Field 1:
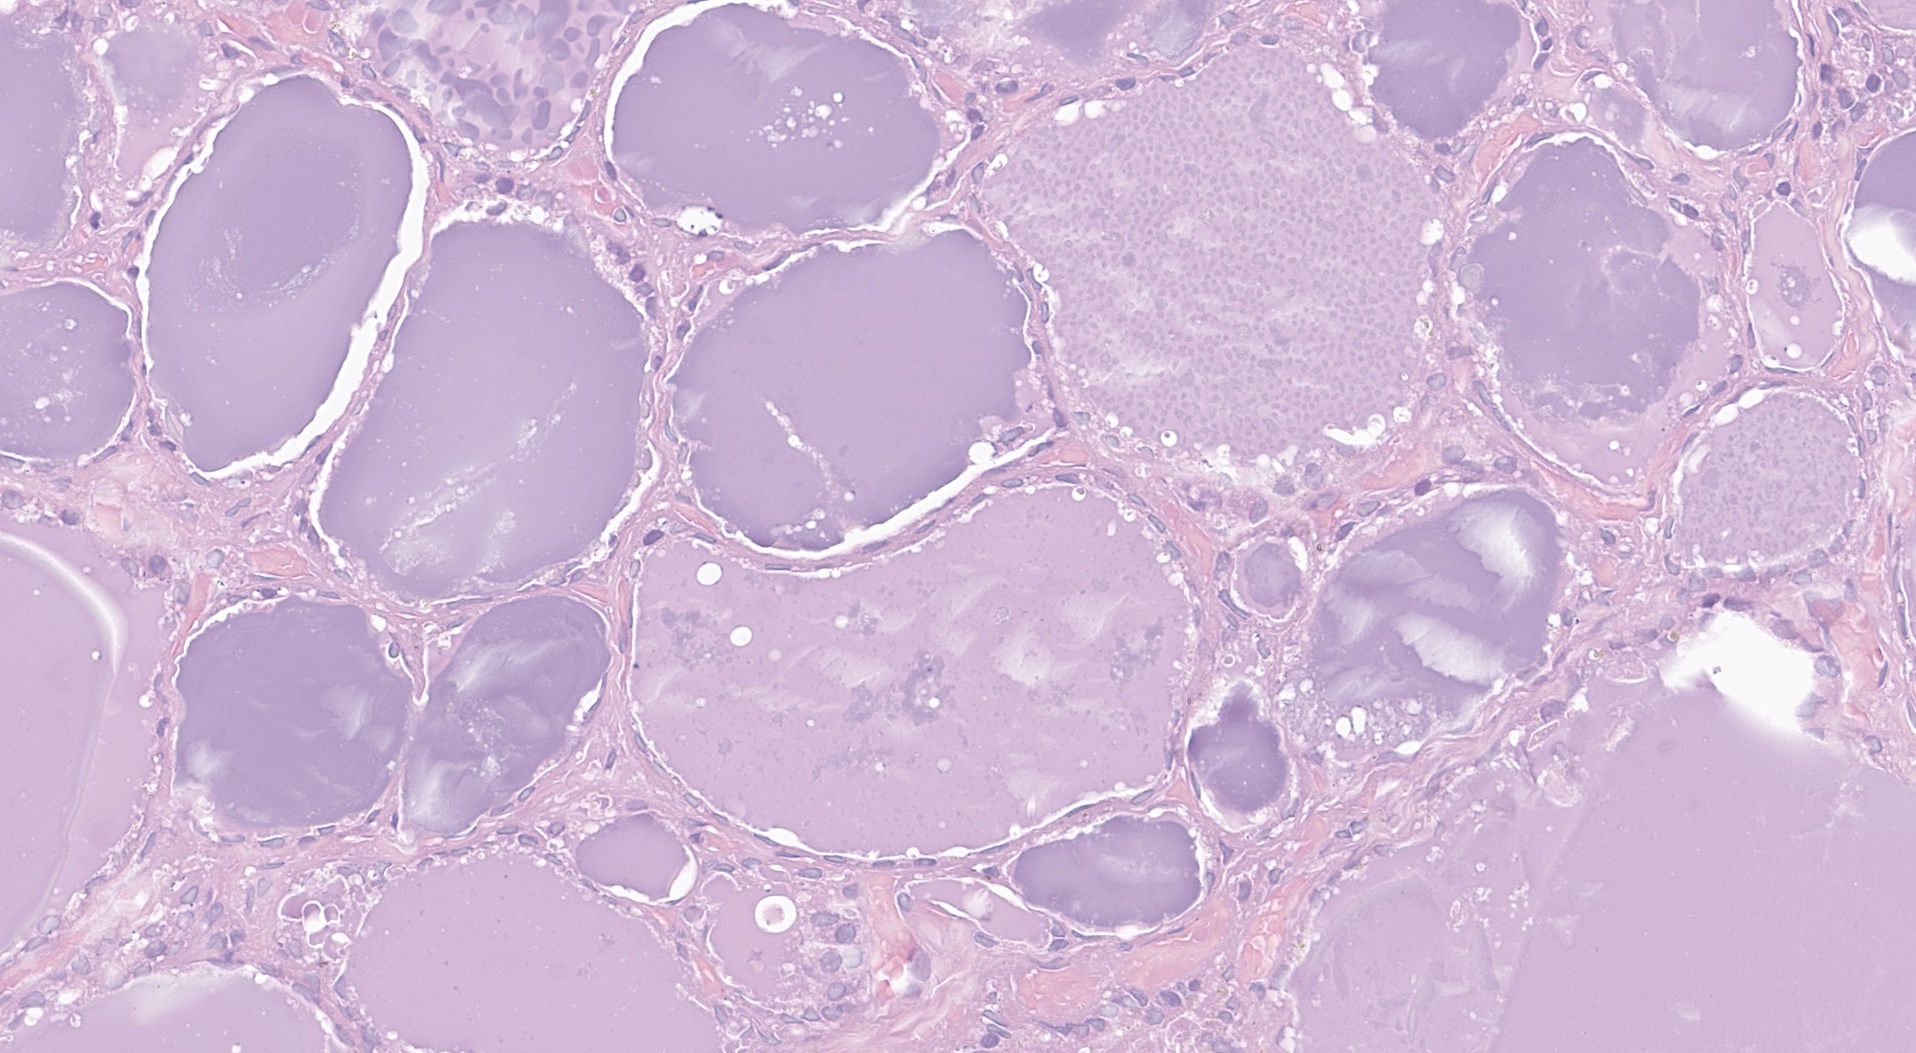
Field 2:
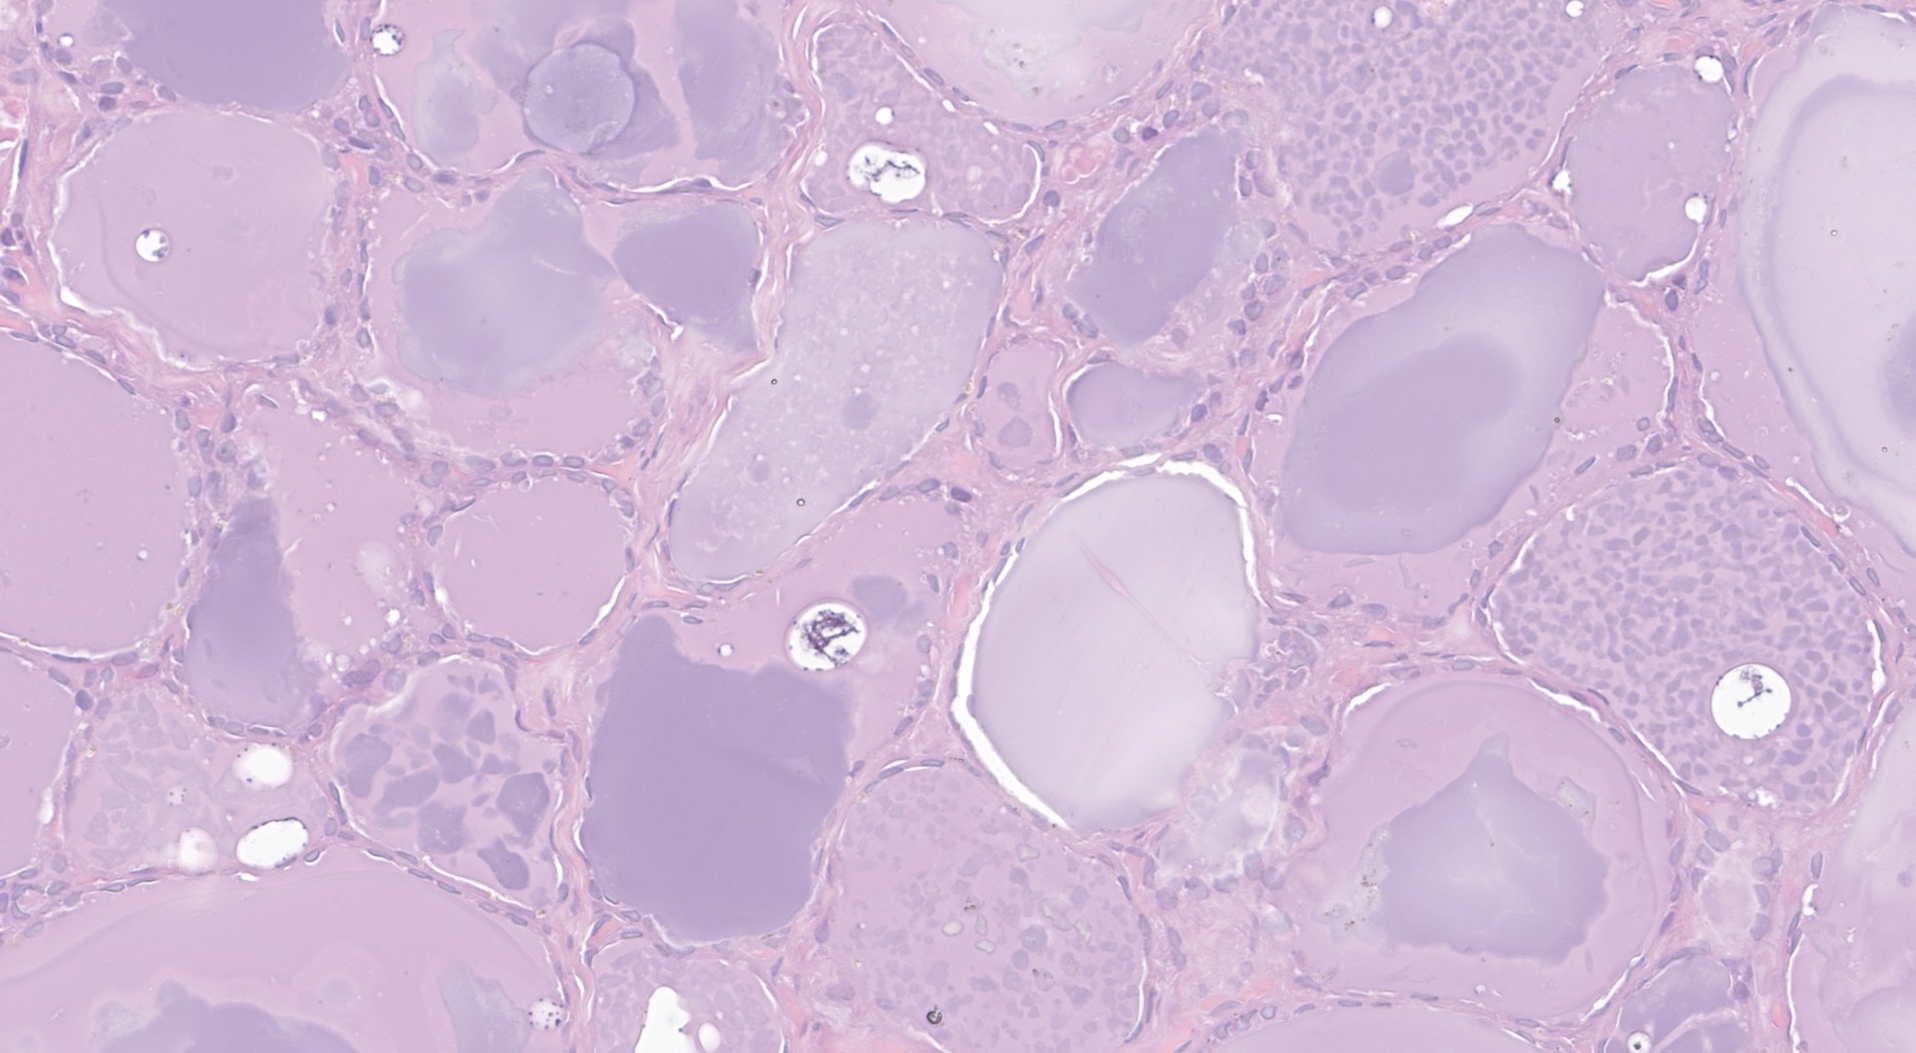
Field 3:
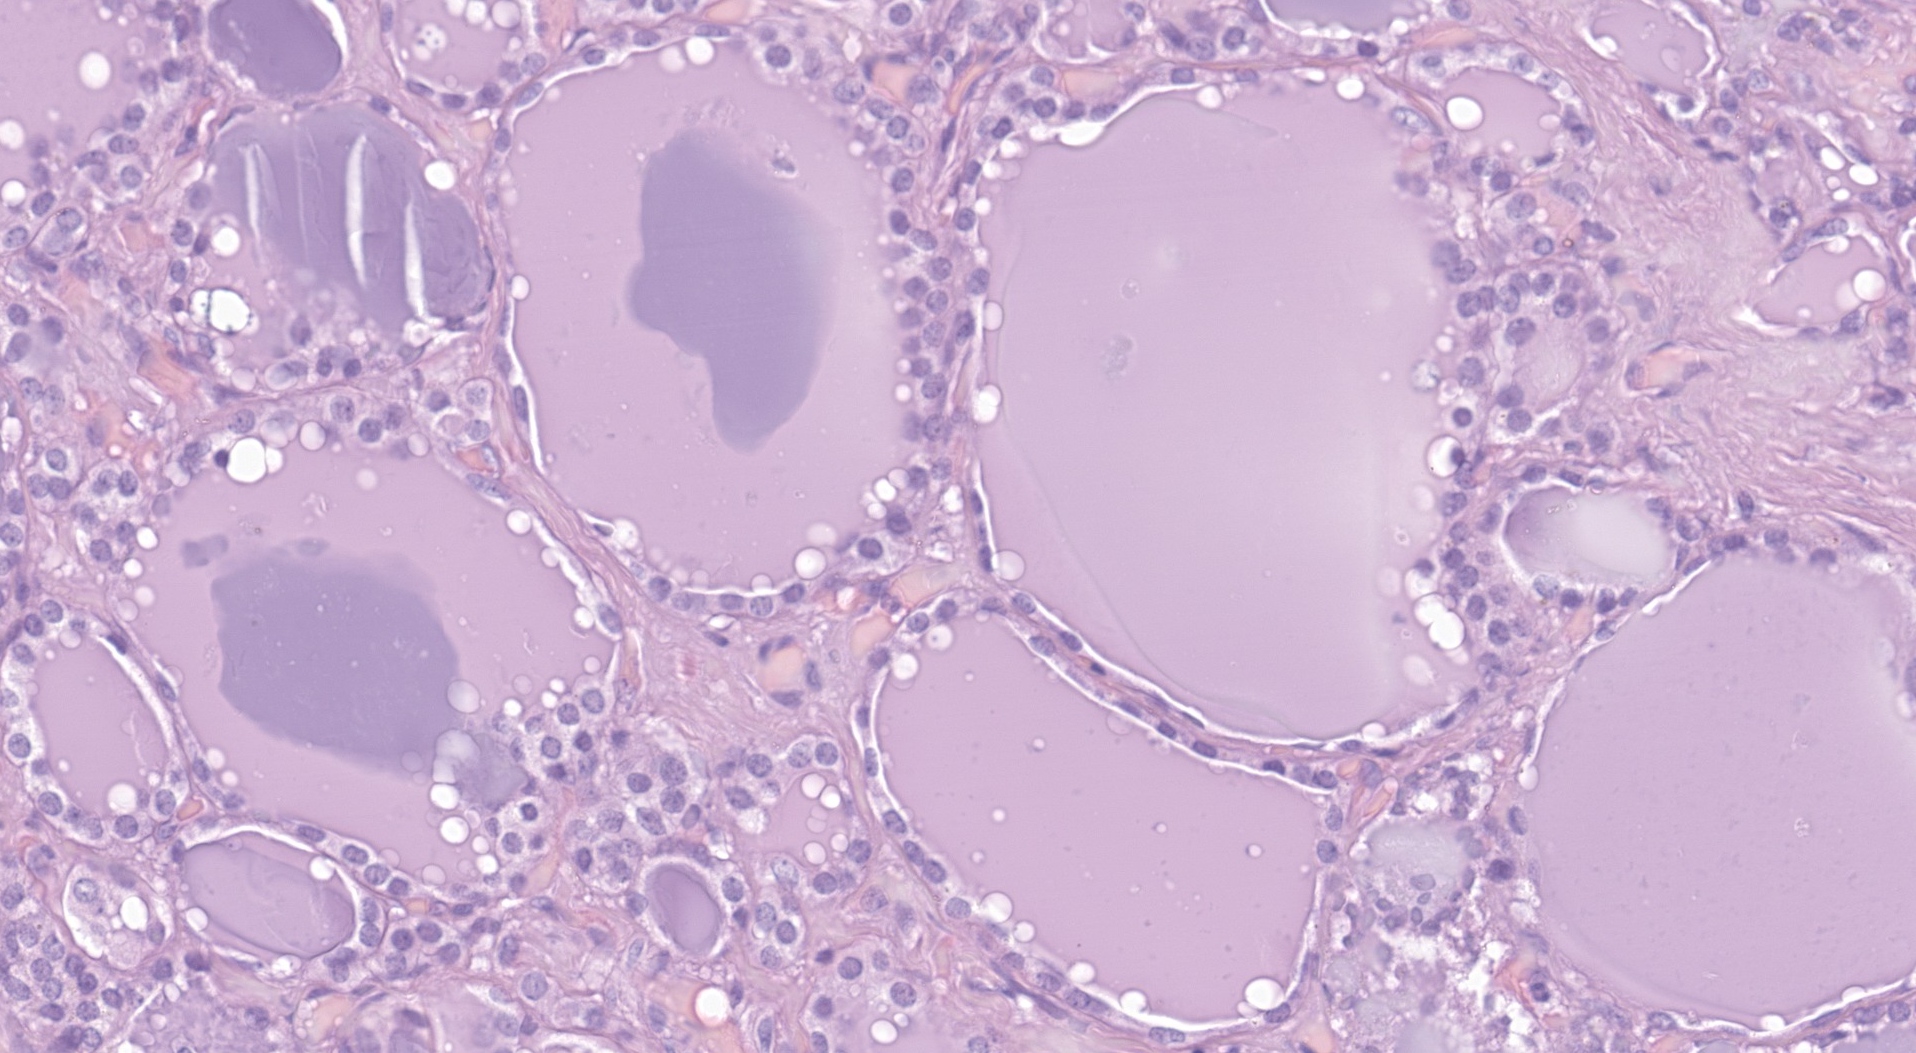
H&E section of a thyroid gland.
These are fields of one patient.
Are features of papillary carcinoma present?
No. Features of papillary thyroid carcinoma are not seen.